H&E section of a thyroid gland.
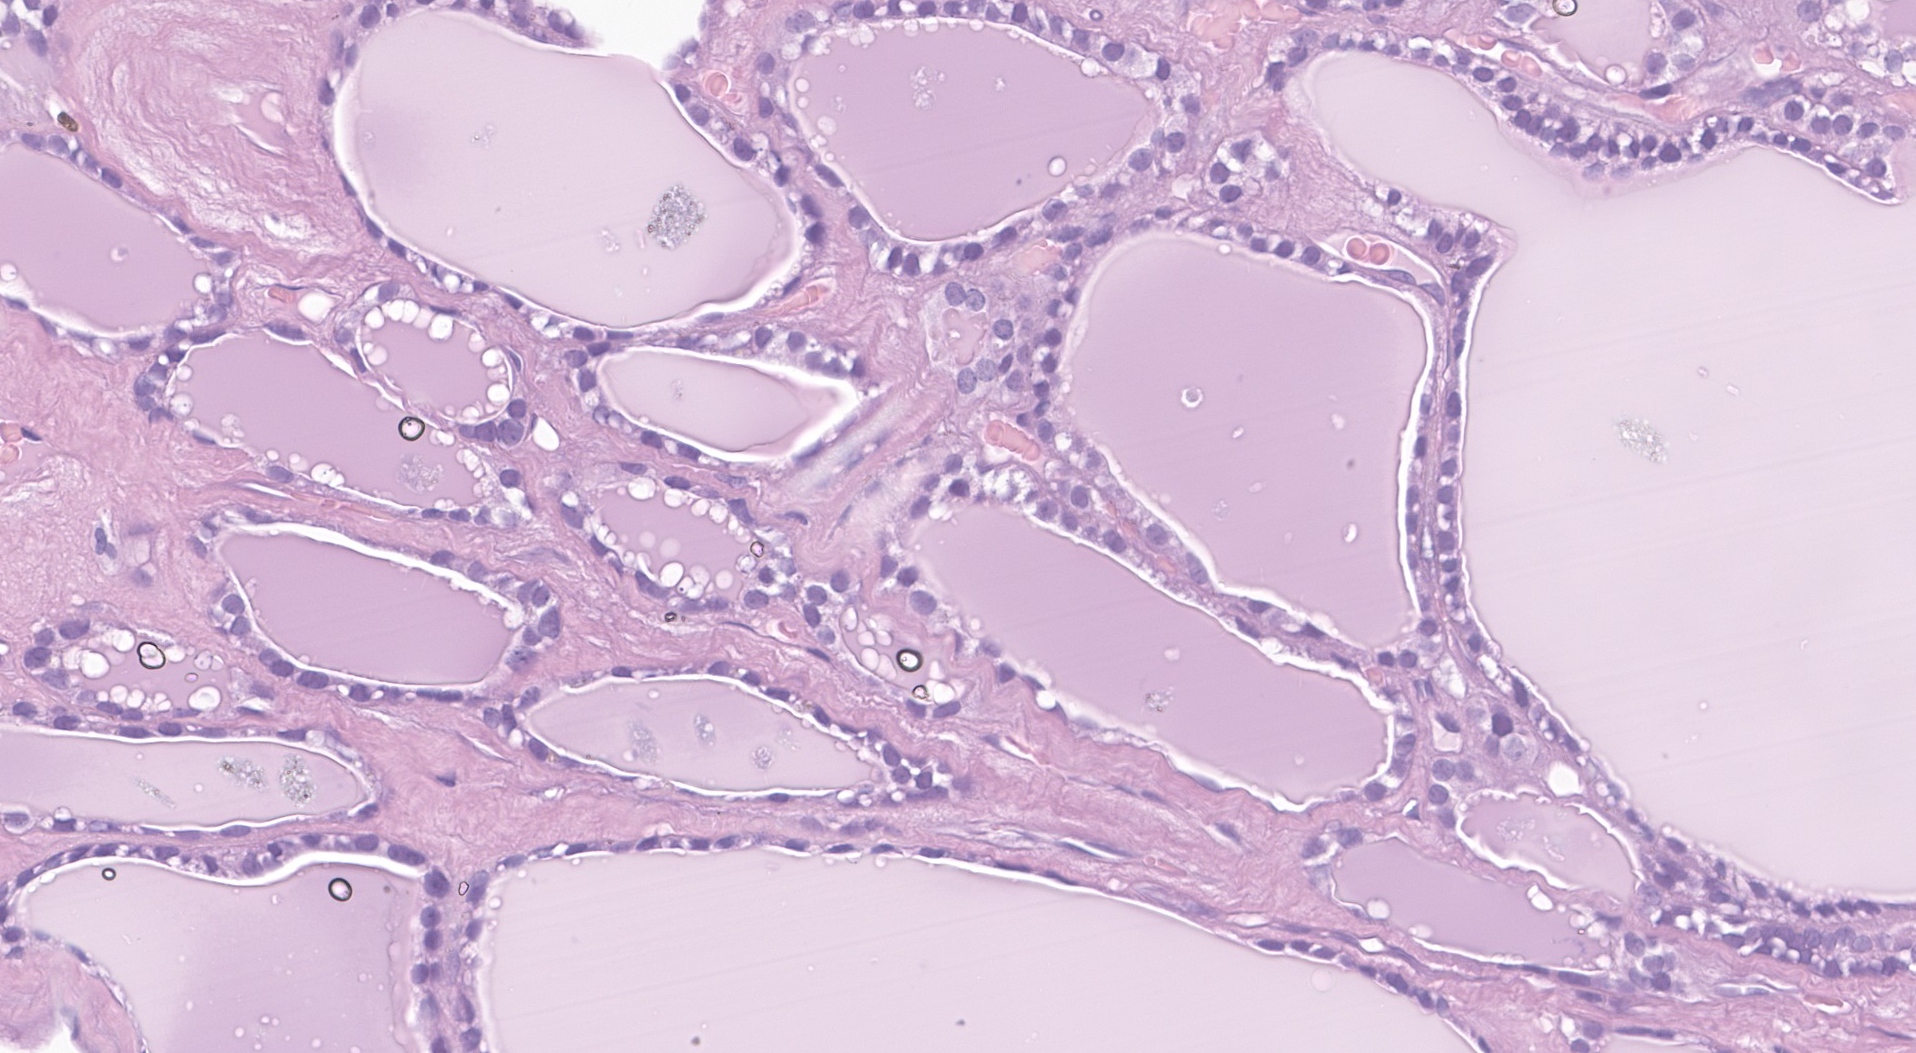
Features of papillary thyroid carcinoma are not seen.